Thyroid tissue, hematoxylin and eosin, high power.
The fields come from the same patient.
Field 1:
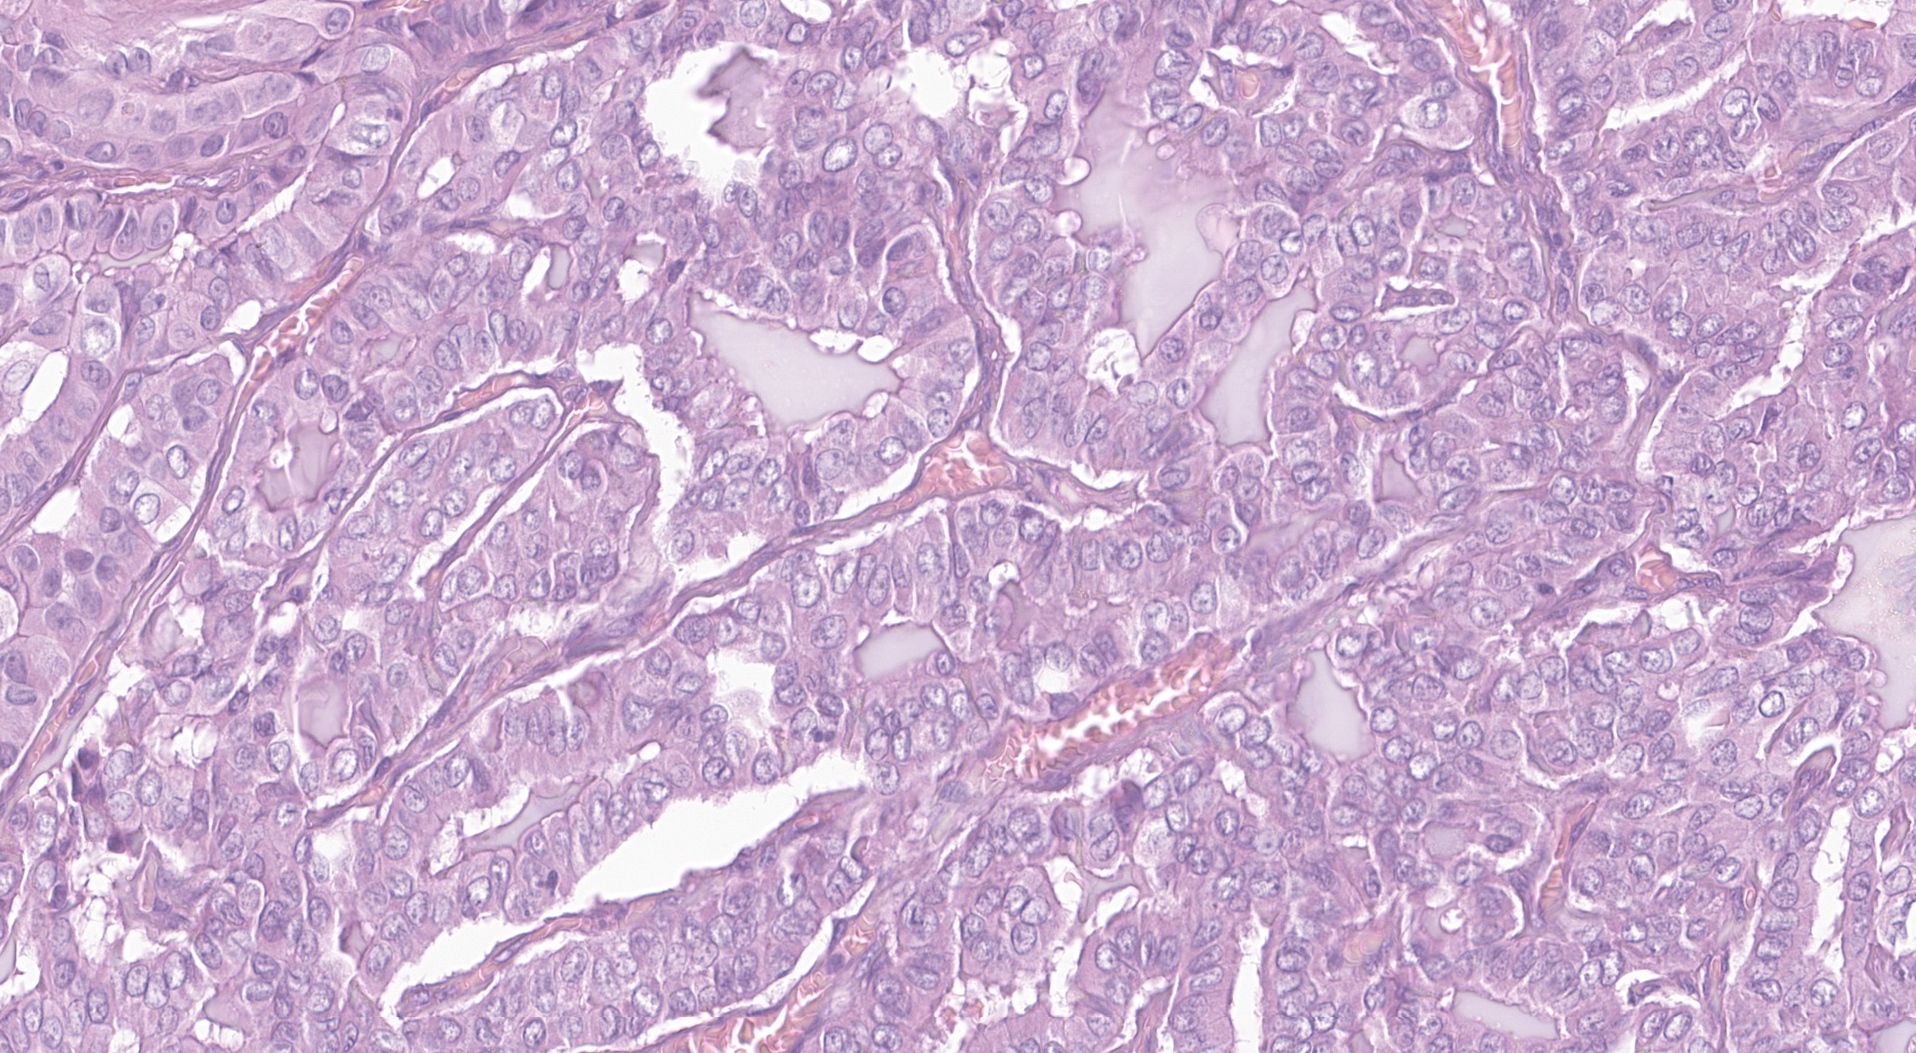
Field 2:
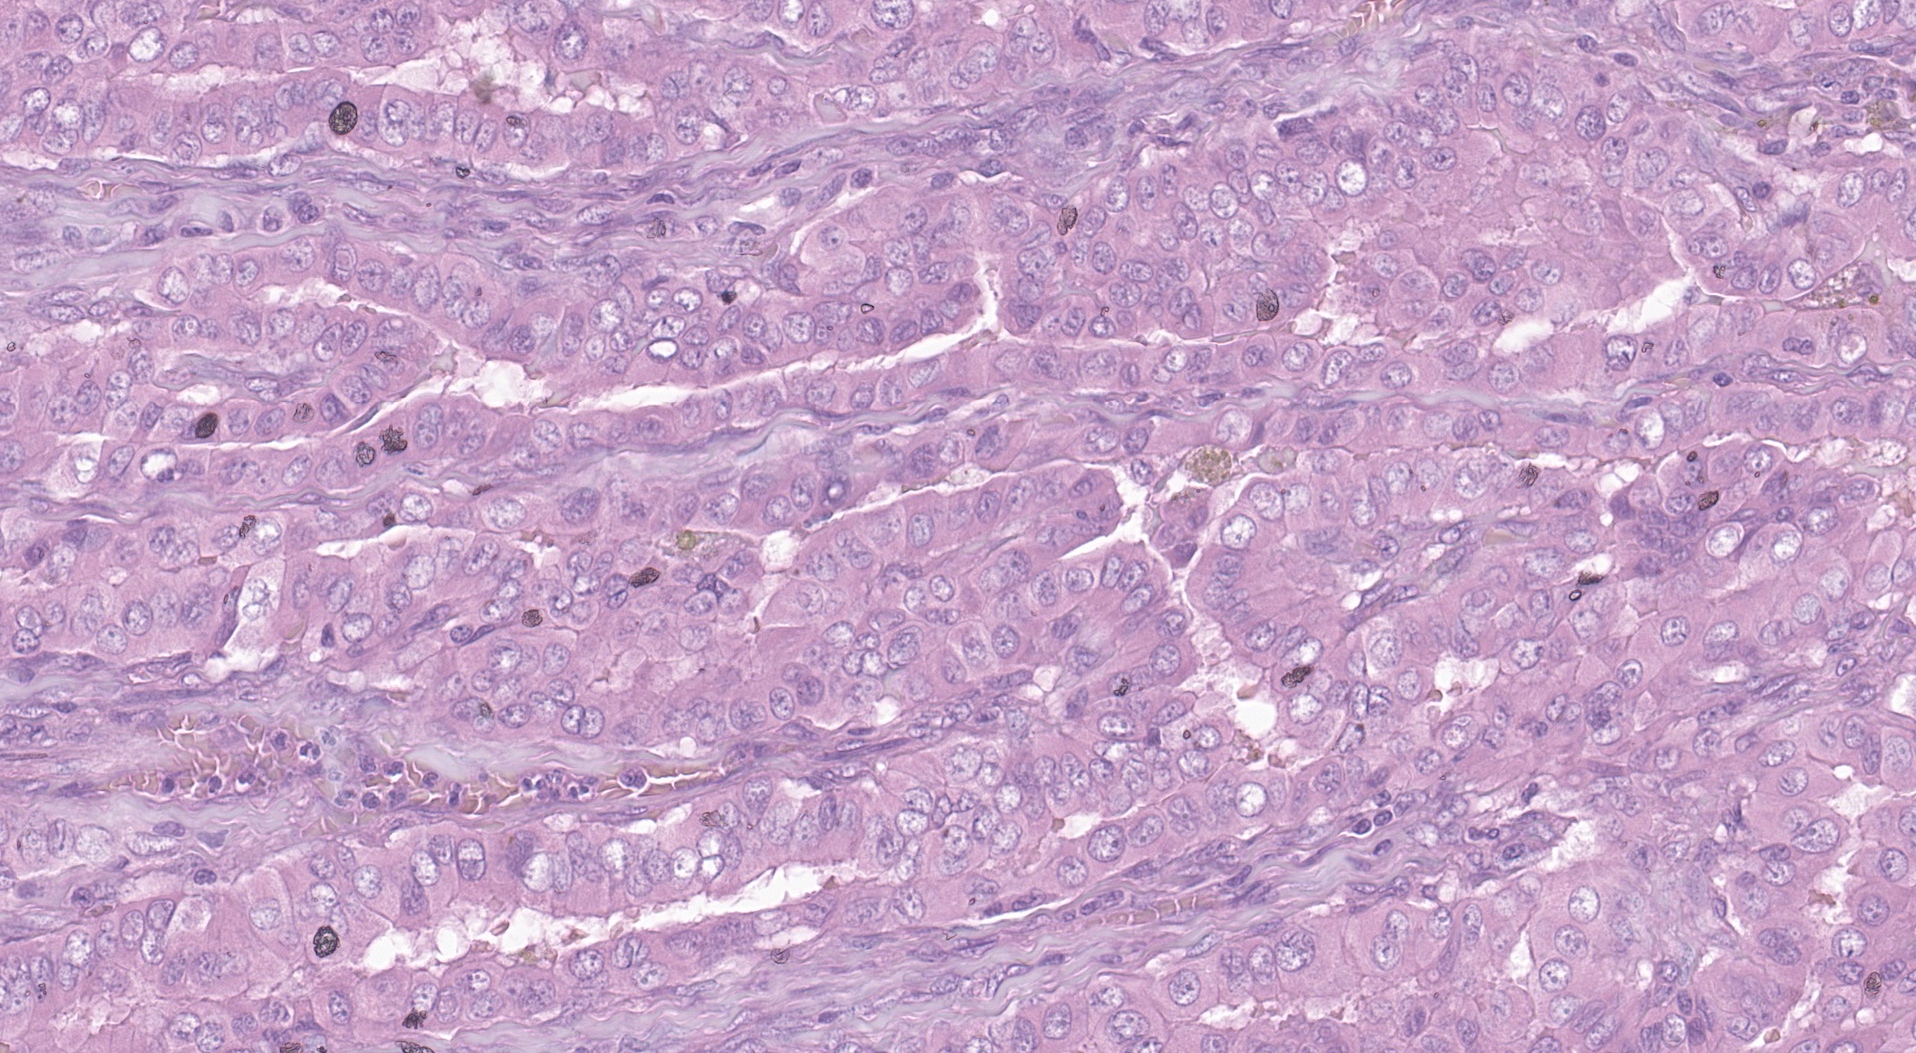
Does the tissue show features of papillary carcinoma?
Yes. The findings are consistent with papillary carcinoma of the thyroid.